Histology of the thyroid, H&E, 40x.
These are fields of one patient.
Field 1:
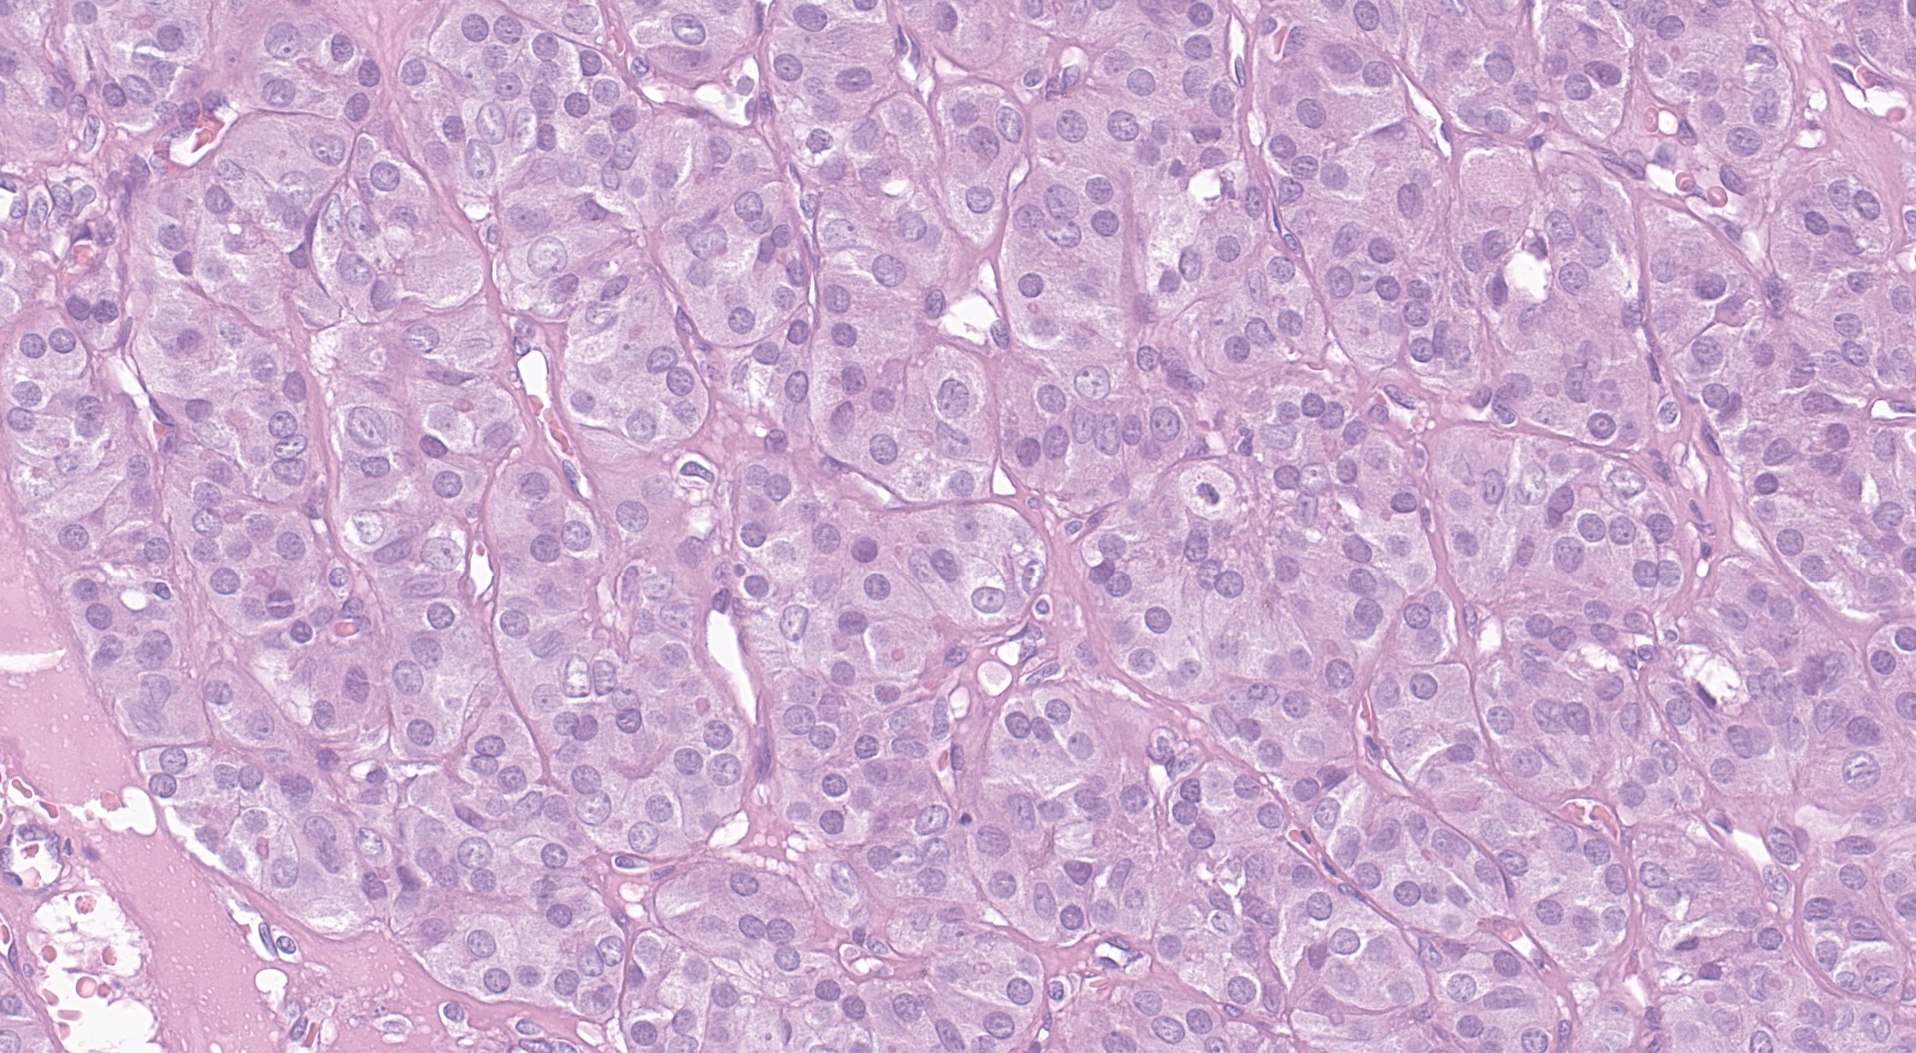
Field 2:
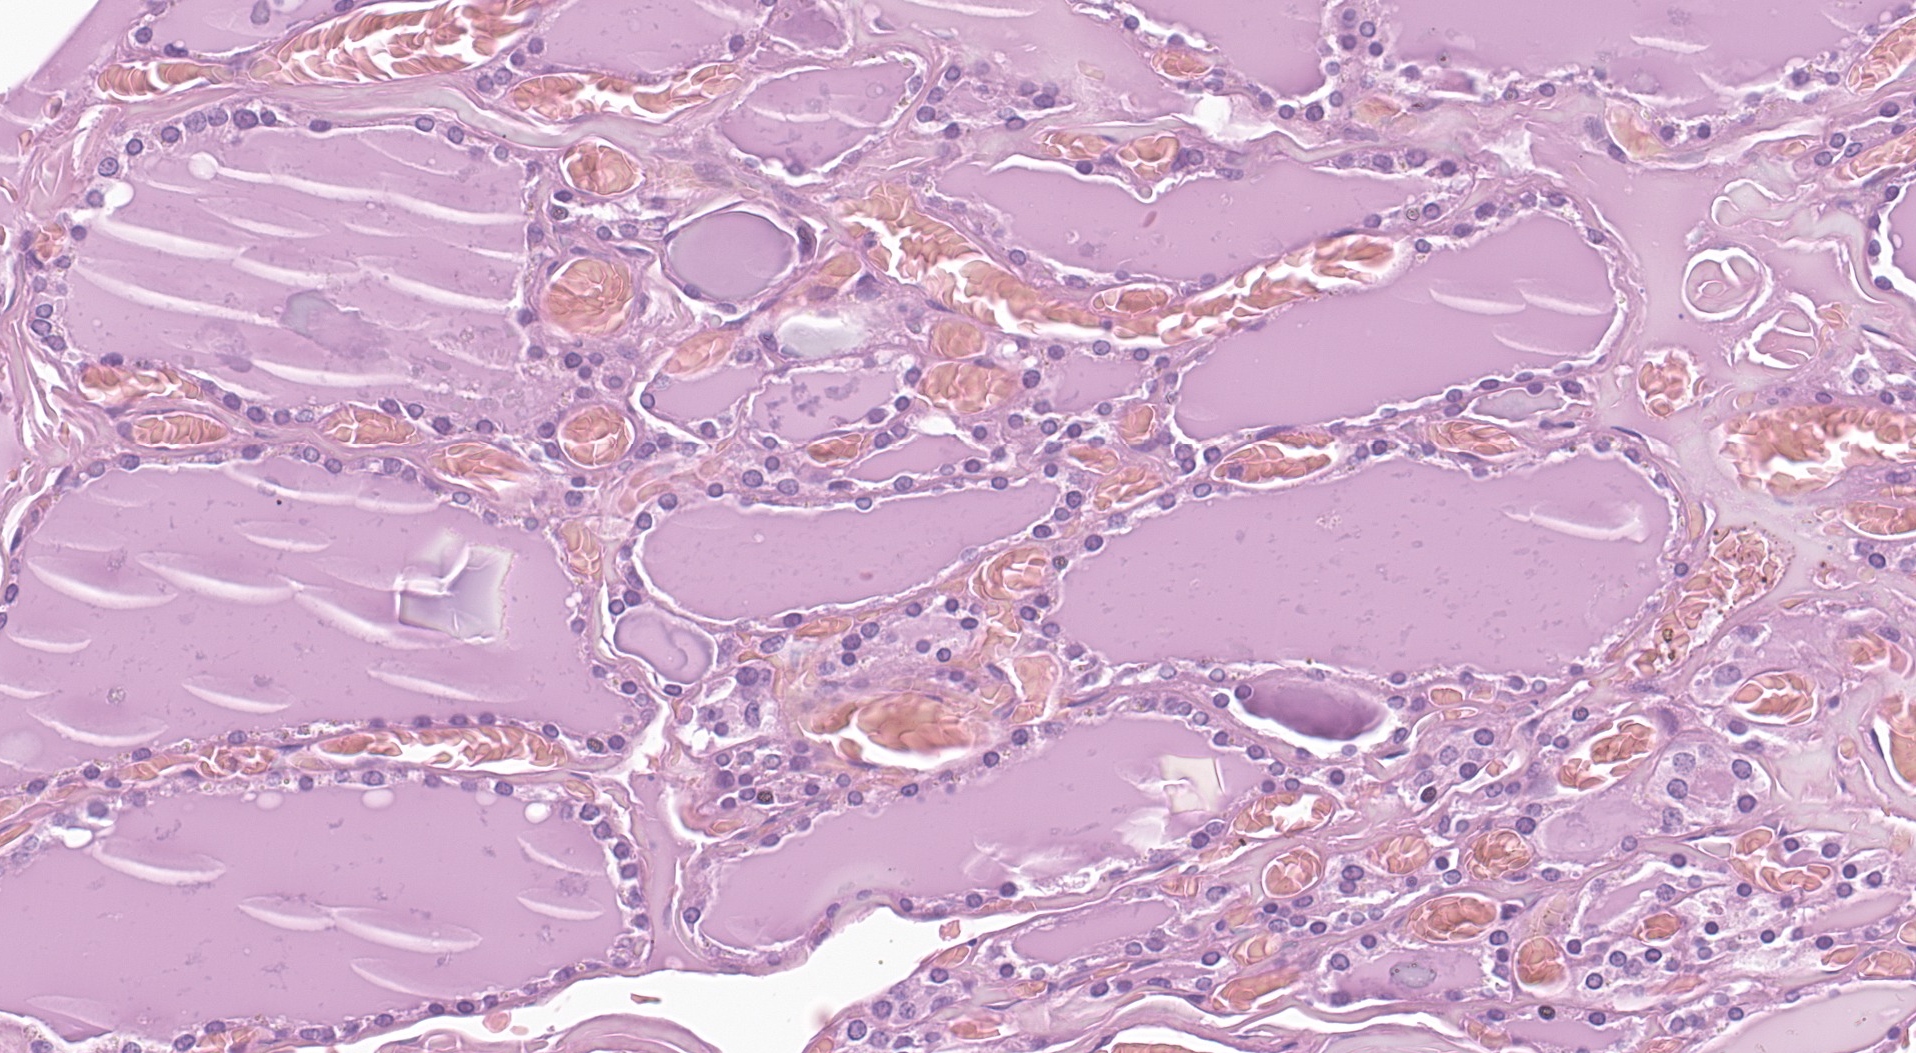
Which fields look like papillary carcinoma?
Field 1.